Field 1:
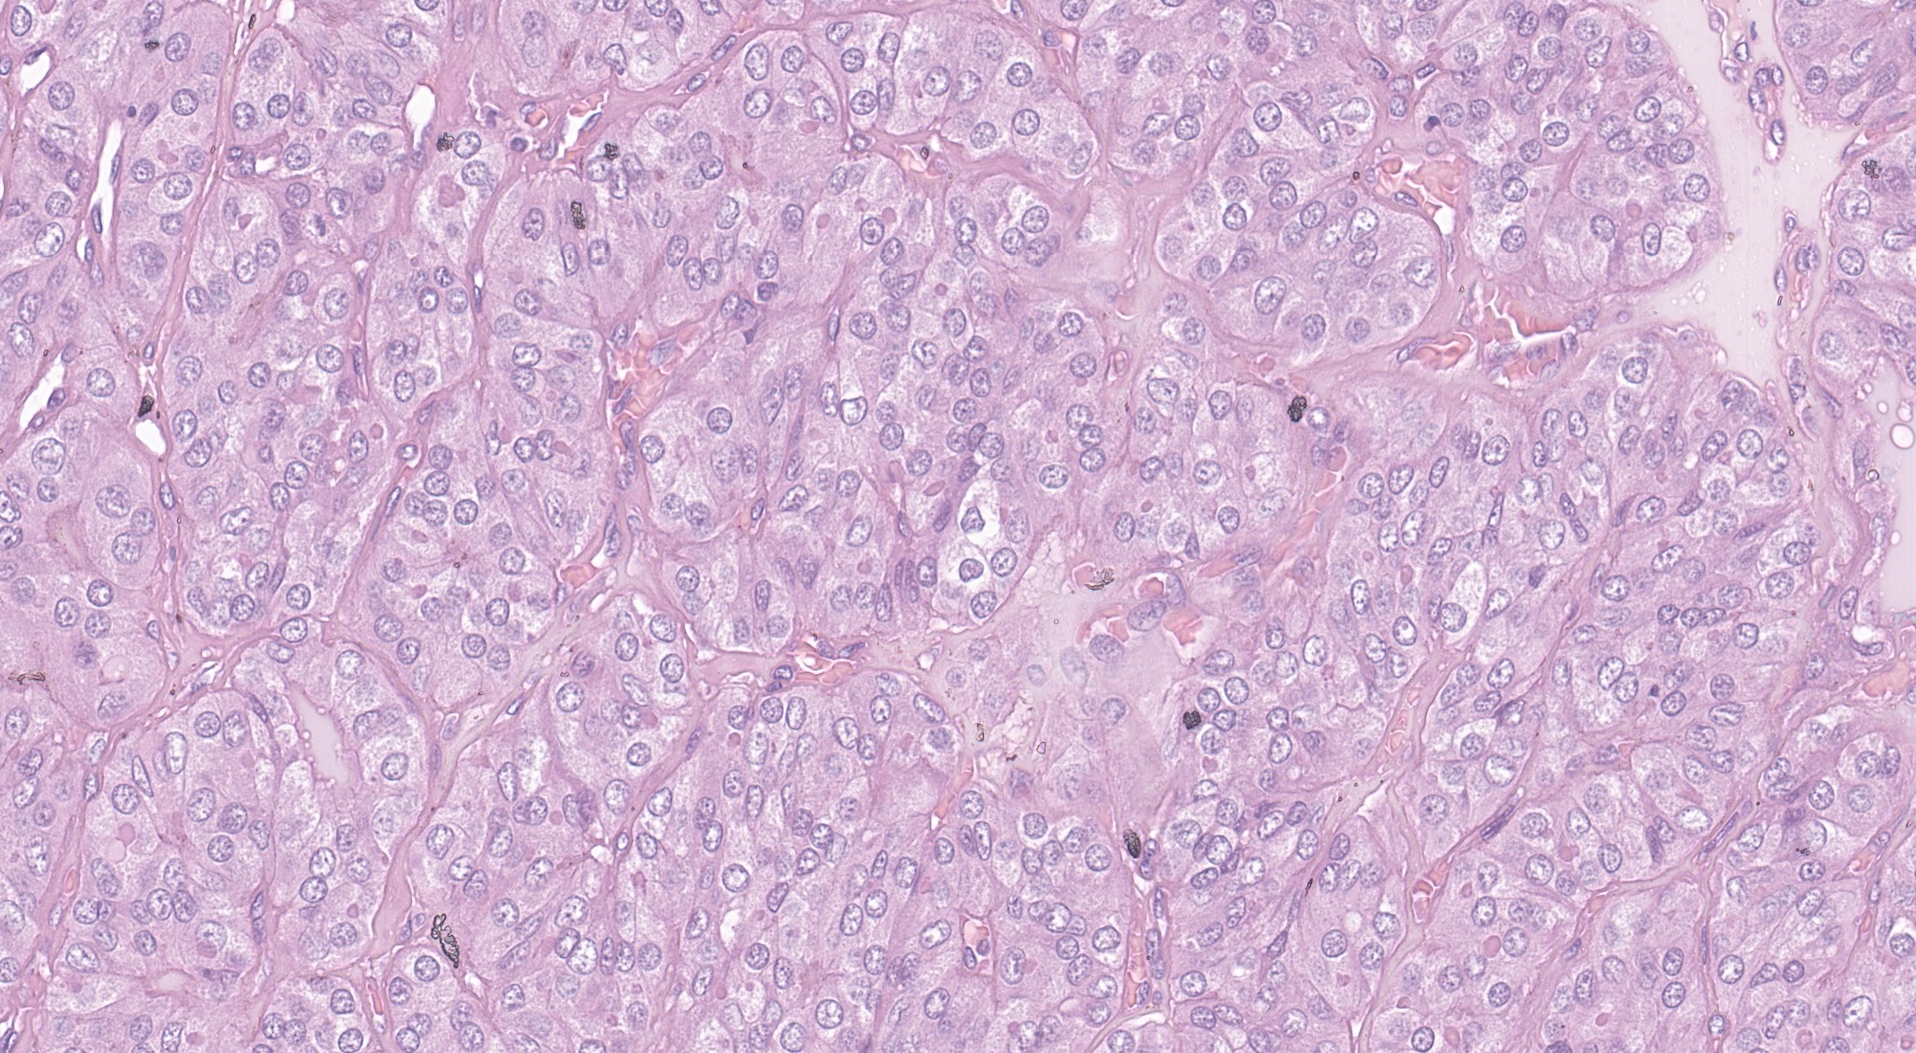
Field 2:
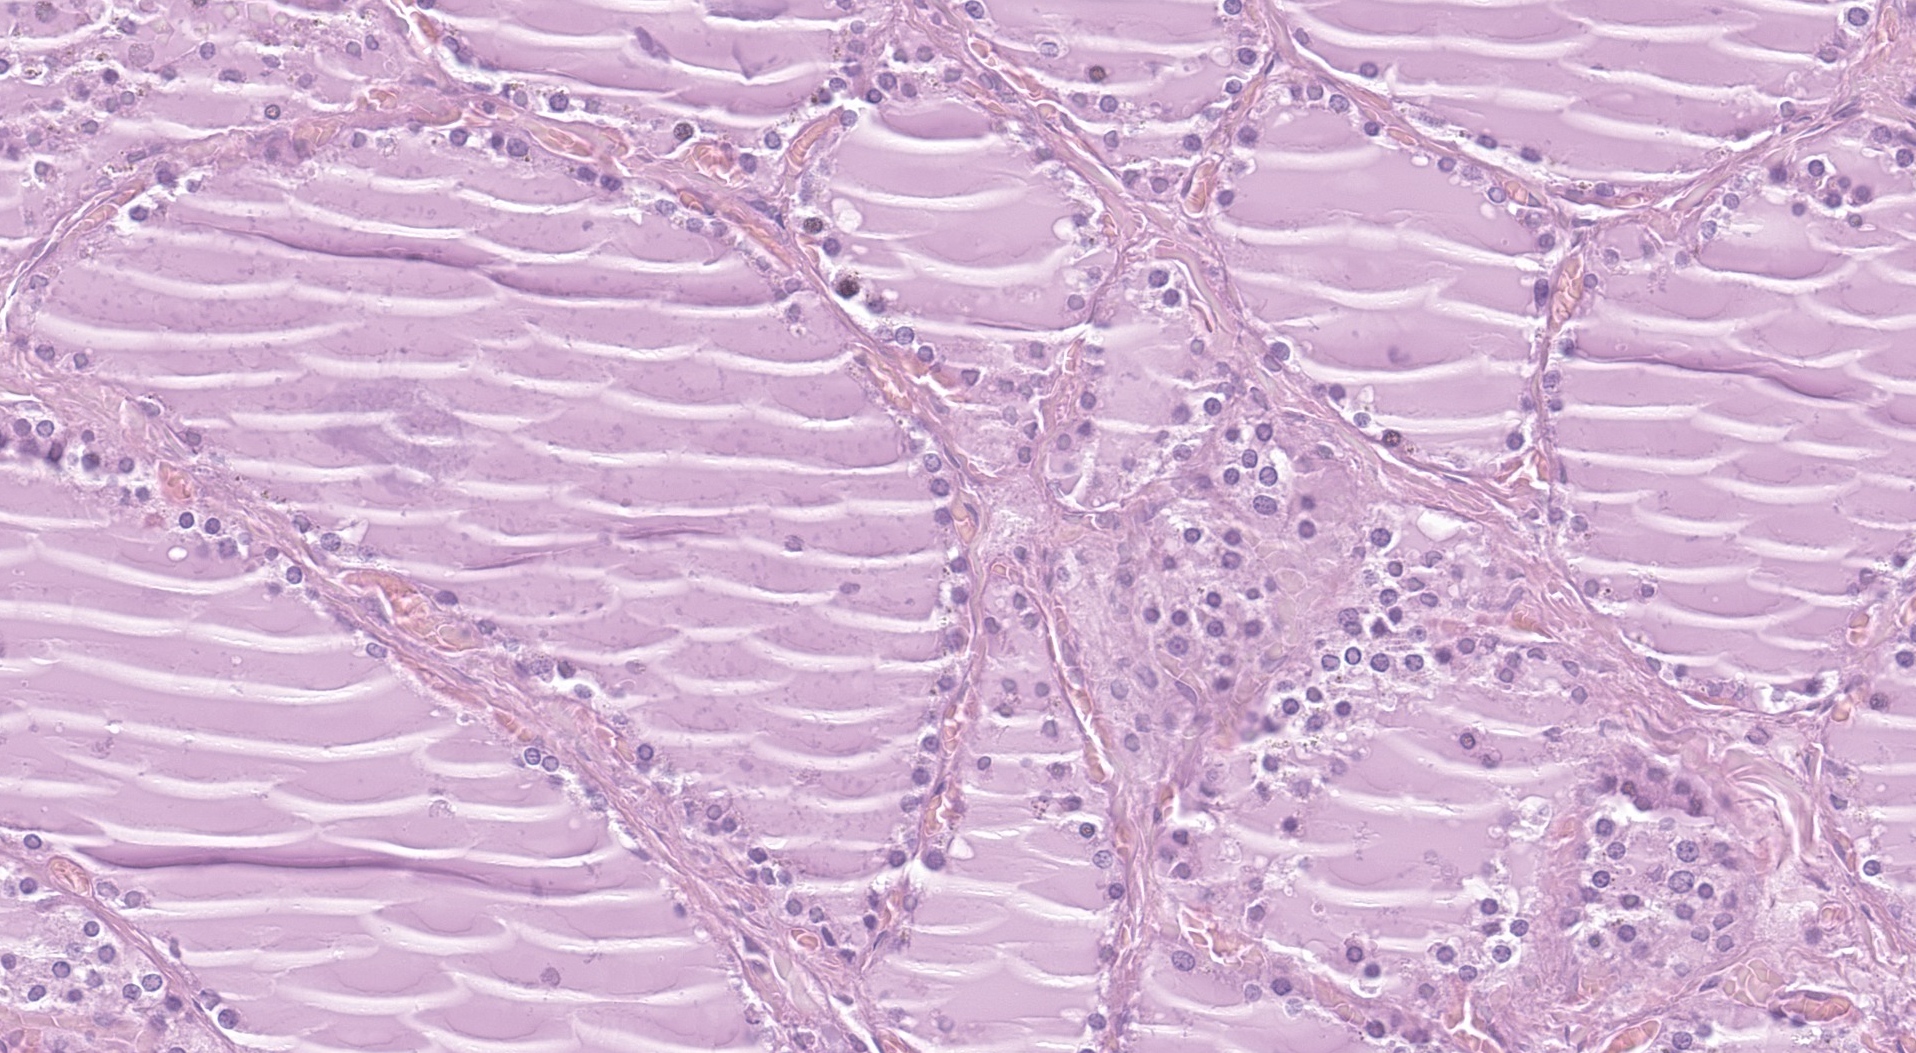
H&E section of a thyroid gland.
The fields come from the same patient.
Field 1: features of papillary thyroid carcinoma.
Field 2: no features of papillary thyroid carcinoma.